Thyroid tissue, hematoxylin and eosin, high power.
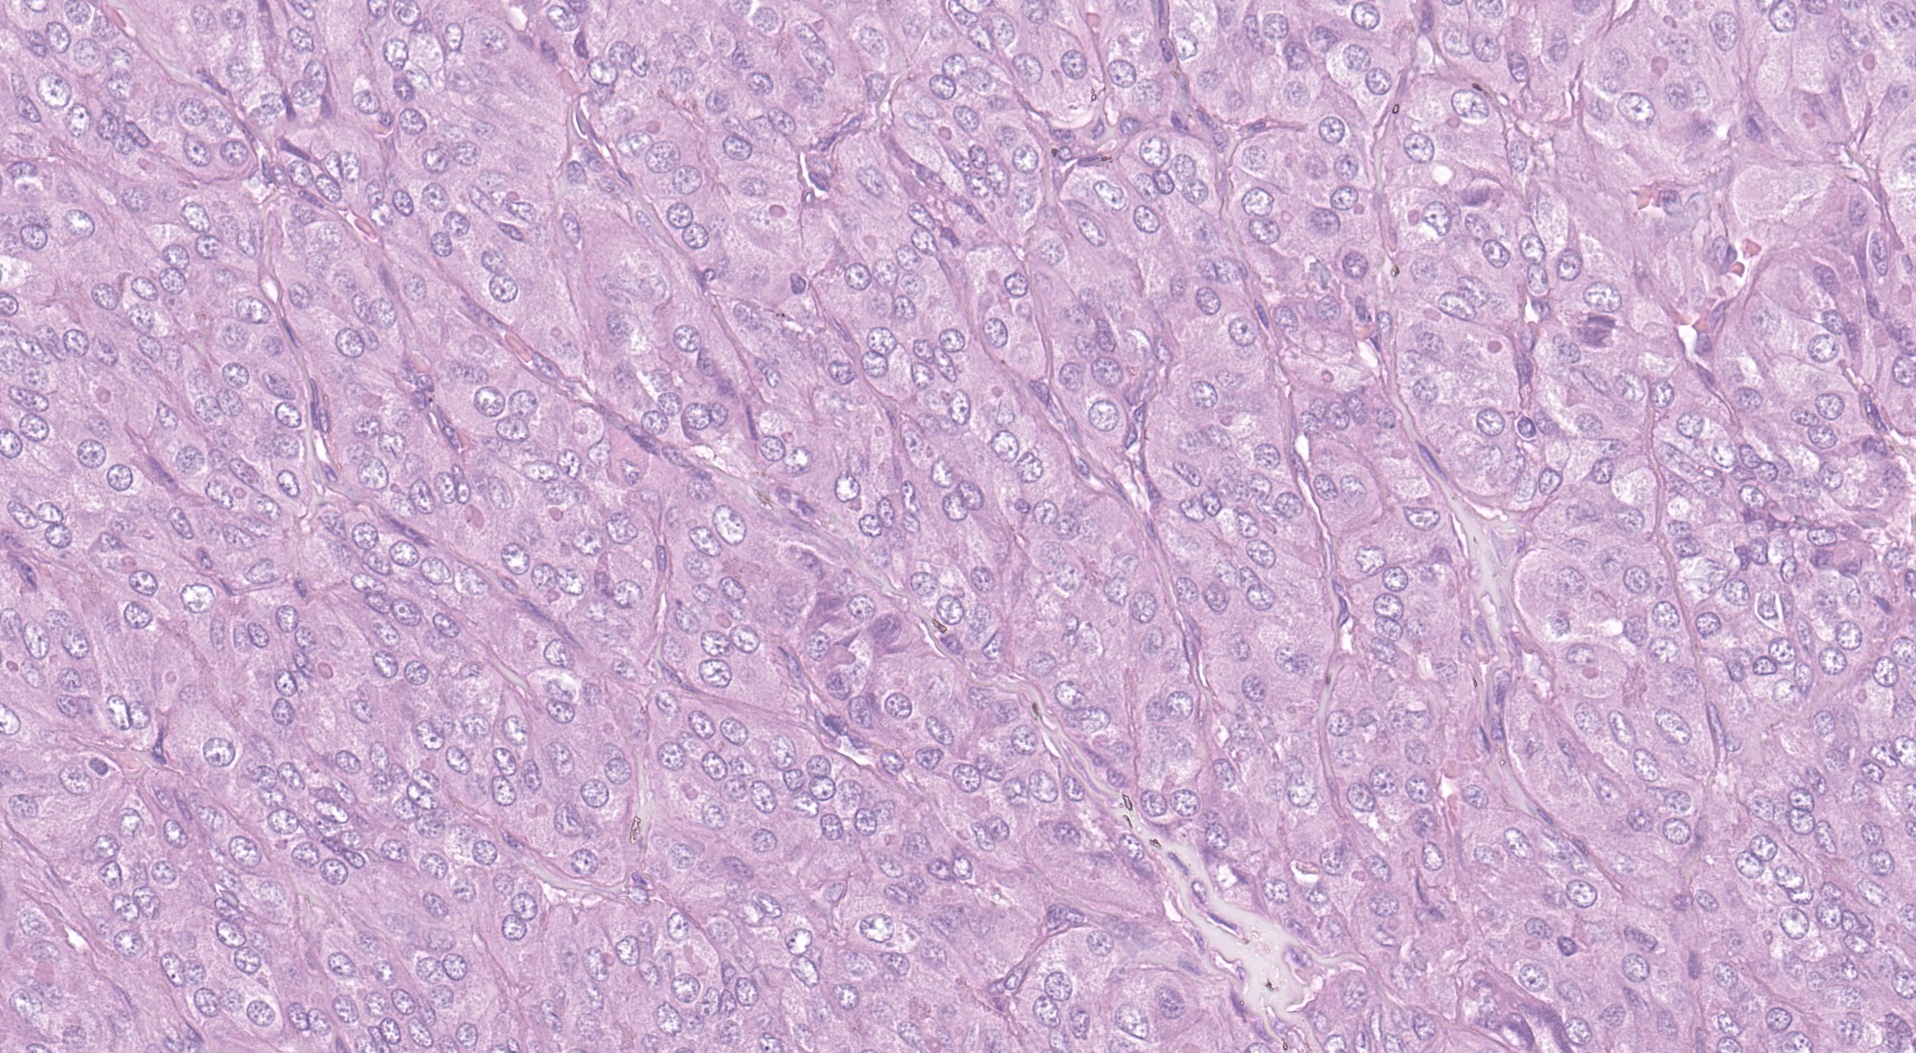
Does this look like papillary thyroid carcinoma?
Yes. The appearance is that of papillary thyroid carcinoma.